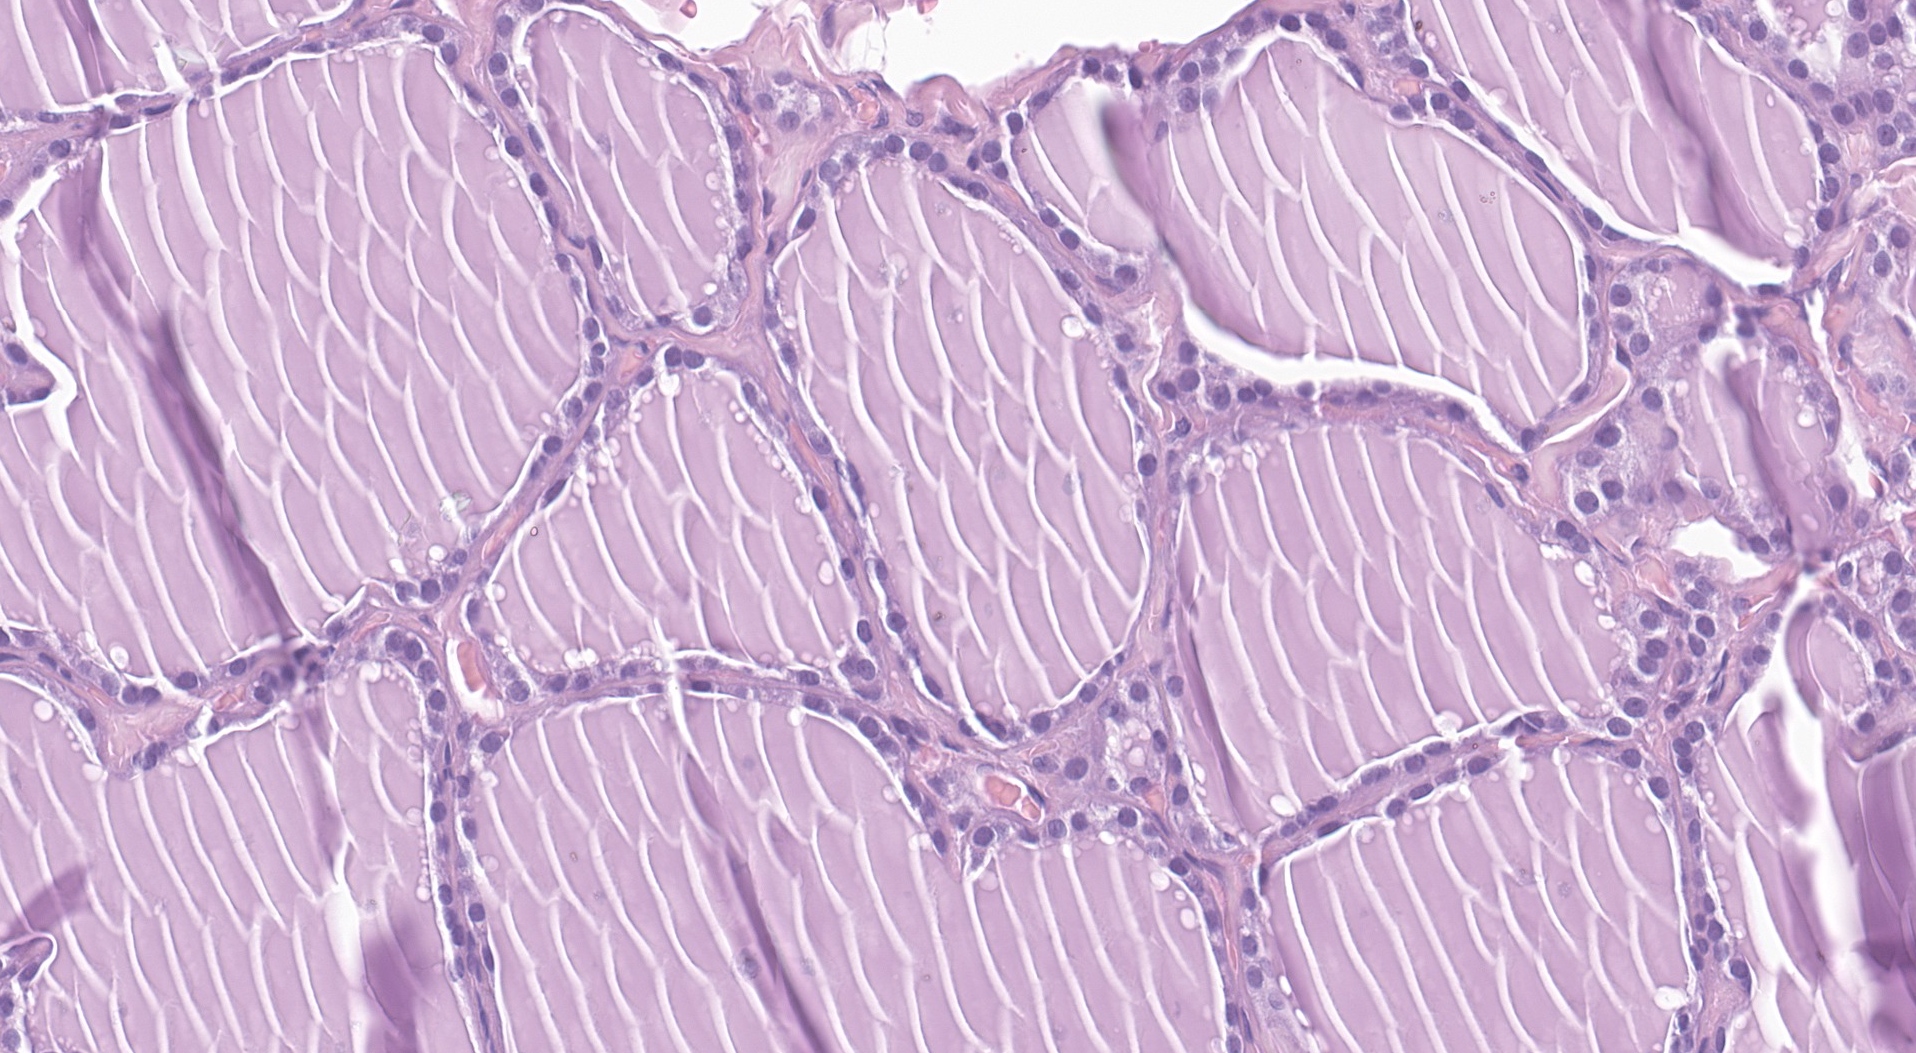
H&E section of a thyroid gland.
There are no features of papillary thyroid carcinoma.